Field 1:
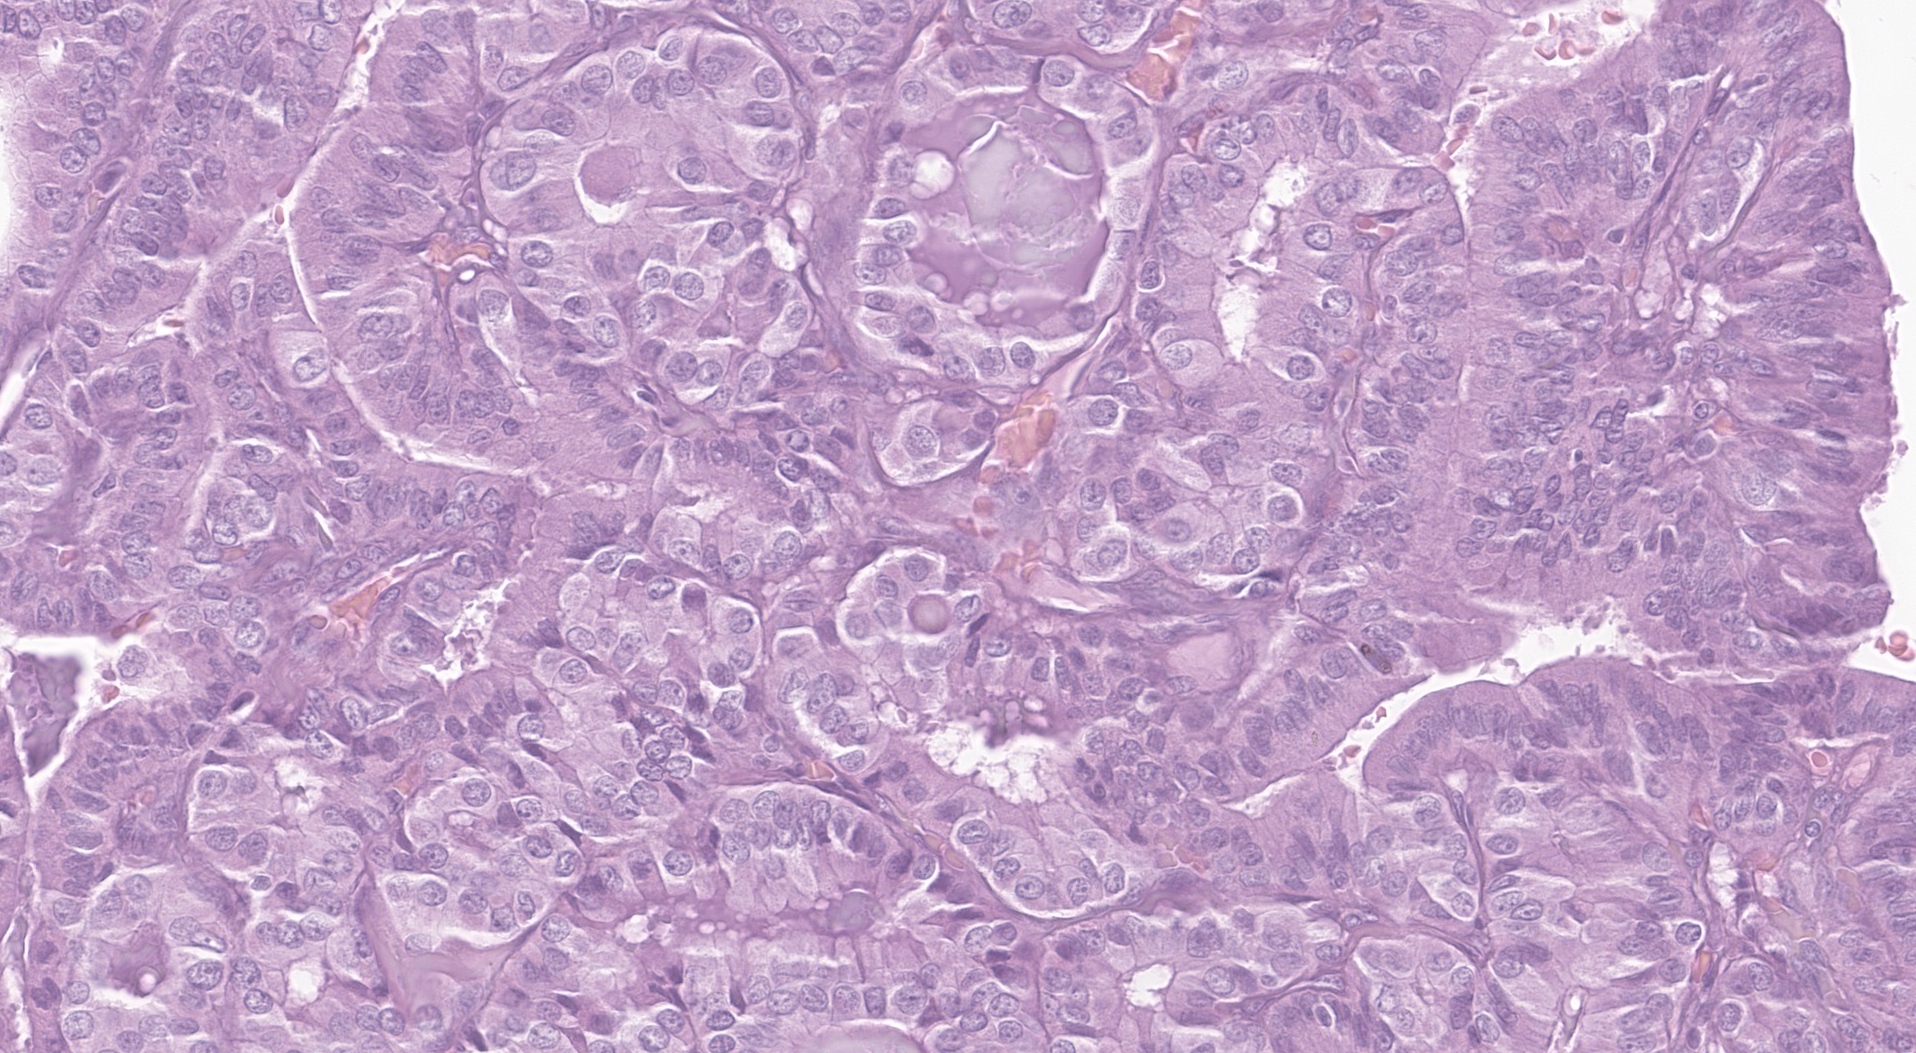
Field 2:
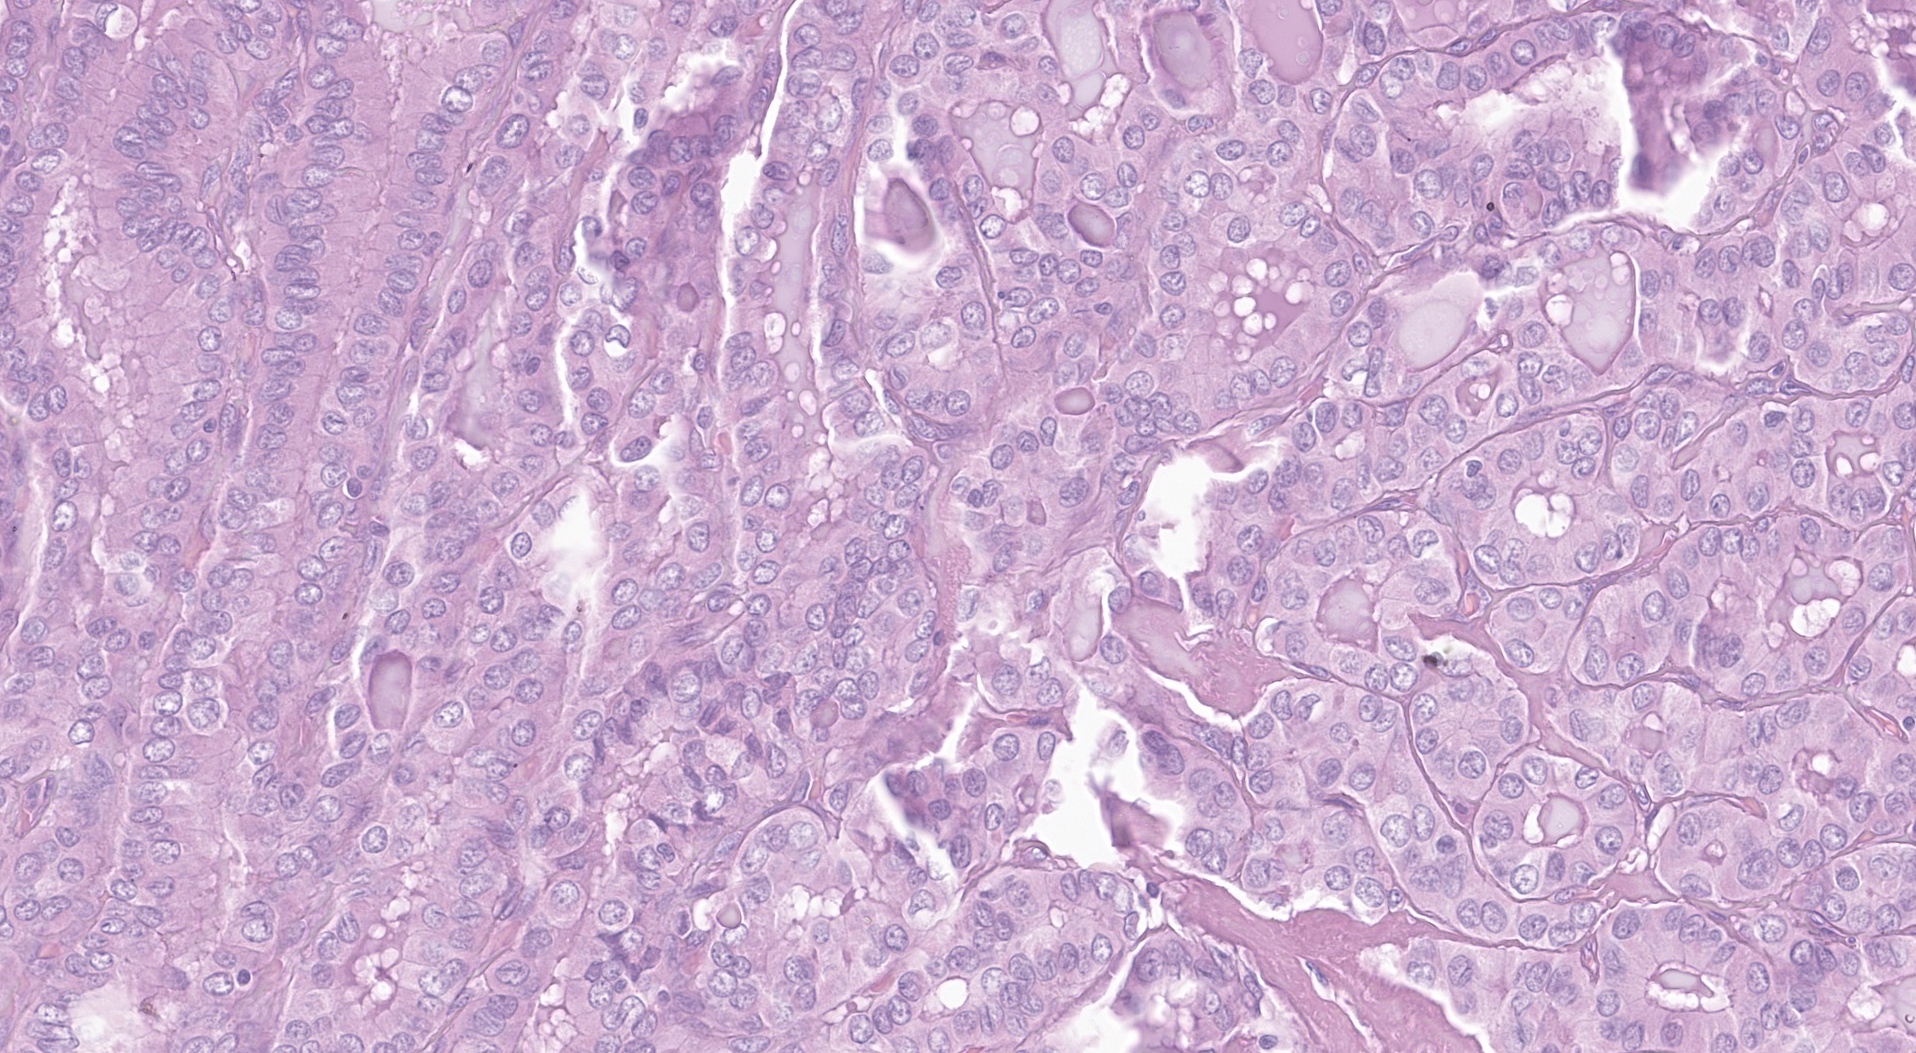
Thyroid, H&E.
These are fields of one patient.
Field 1: consistent with papillary carcinoma.
Field 2: consistent with papillary carcinoma.